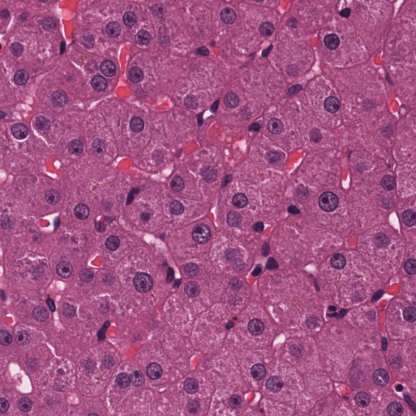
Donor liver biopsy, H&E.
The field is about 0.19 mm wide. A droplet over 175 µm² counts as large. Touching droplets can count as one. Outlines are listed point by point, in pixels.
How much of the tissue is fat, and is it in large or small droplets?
Under 0.5%.
A single small droplet.